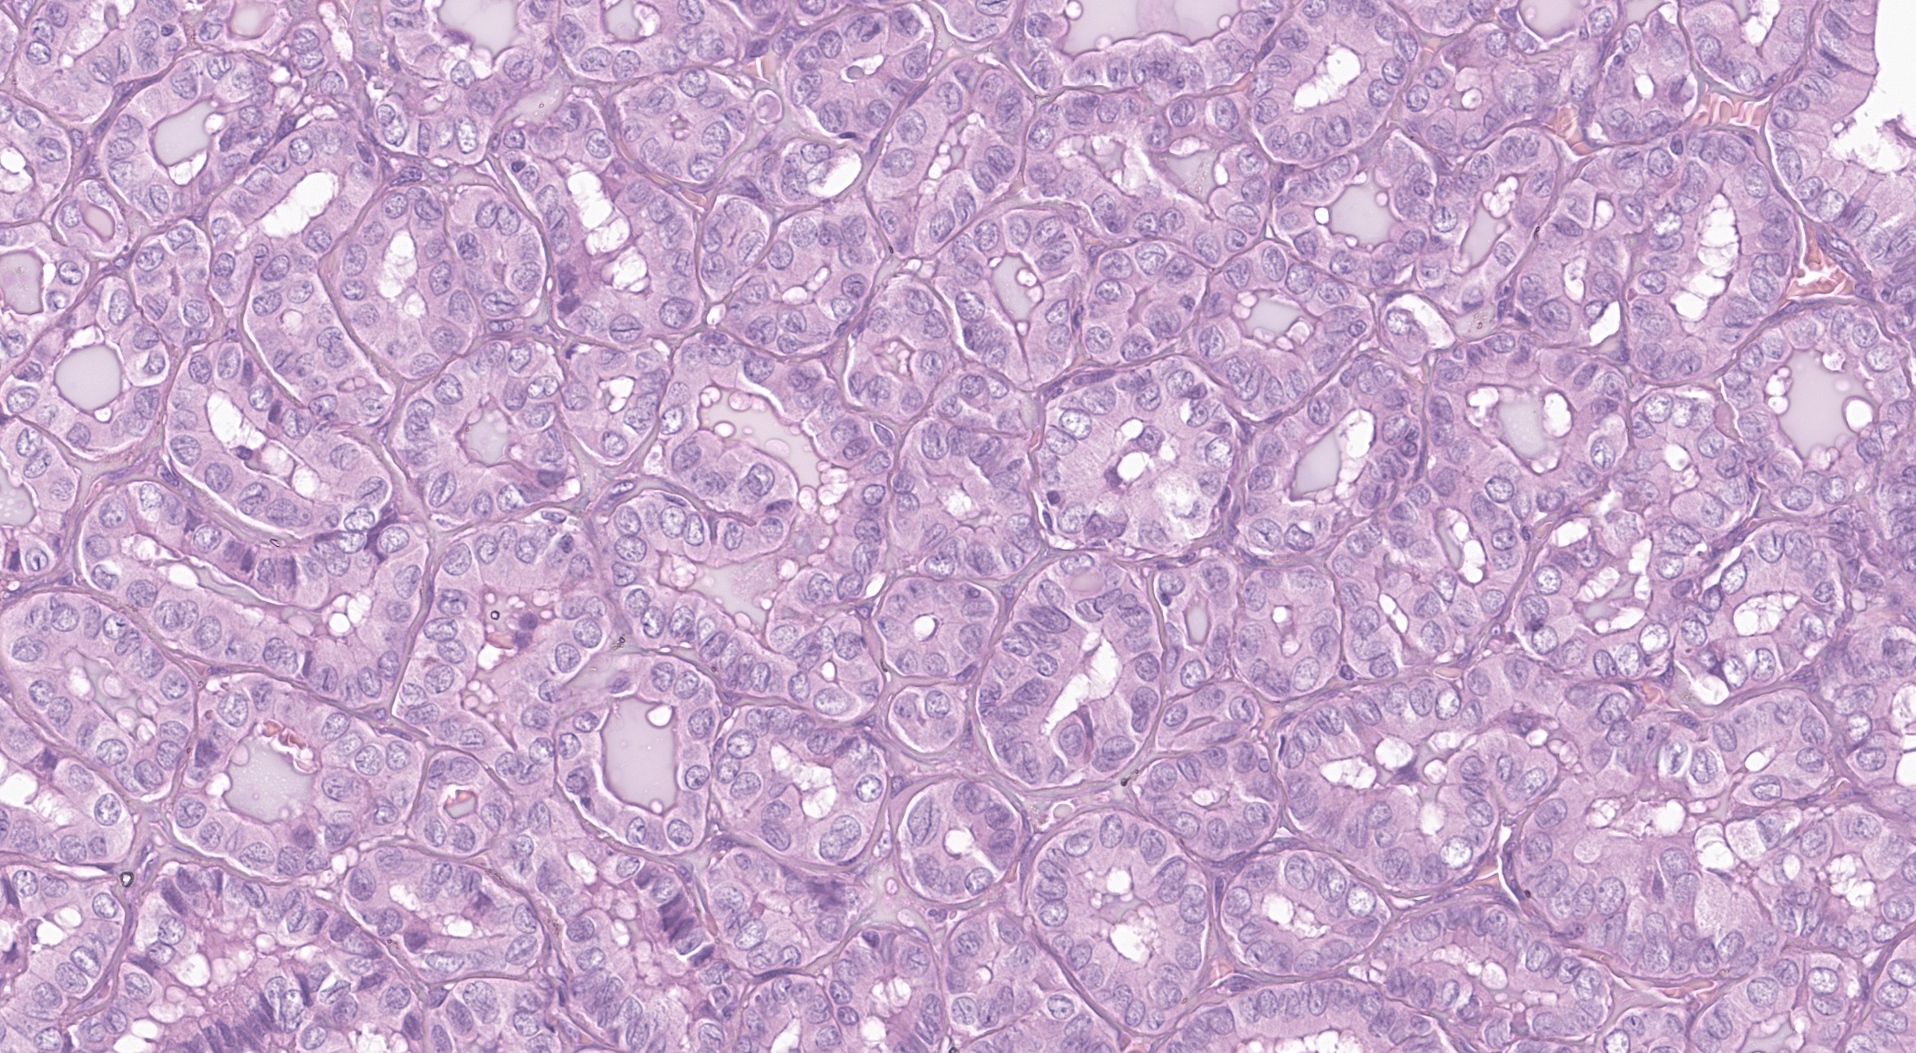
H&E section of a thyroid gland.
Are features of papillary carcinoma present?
Yes. The appearance is that of papillary thyroid carcinoma.